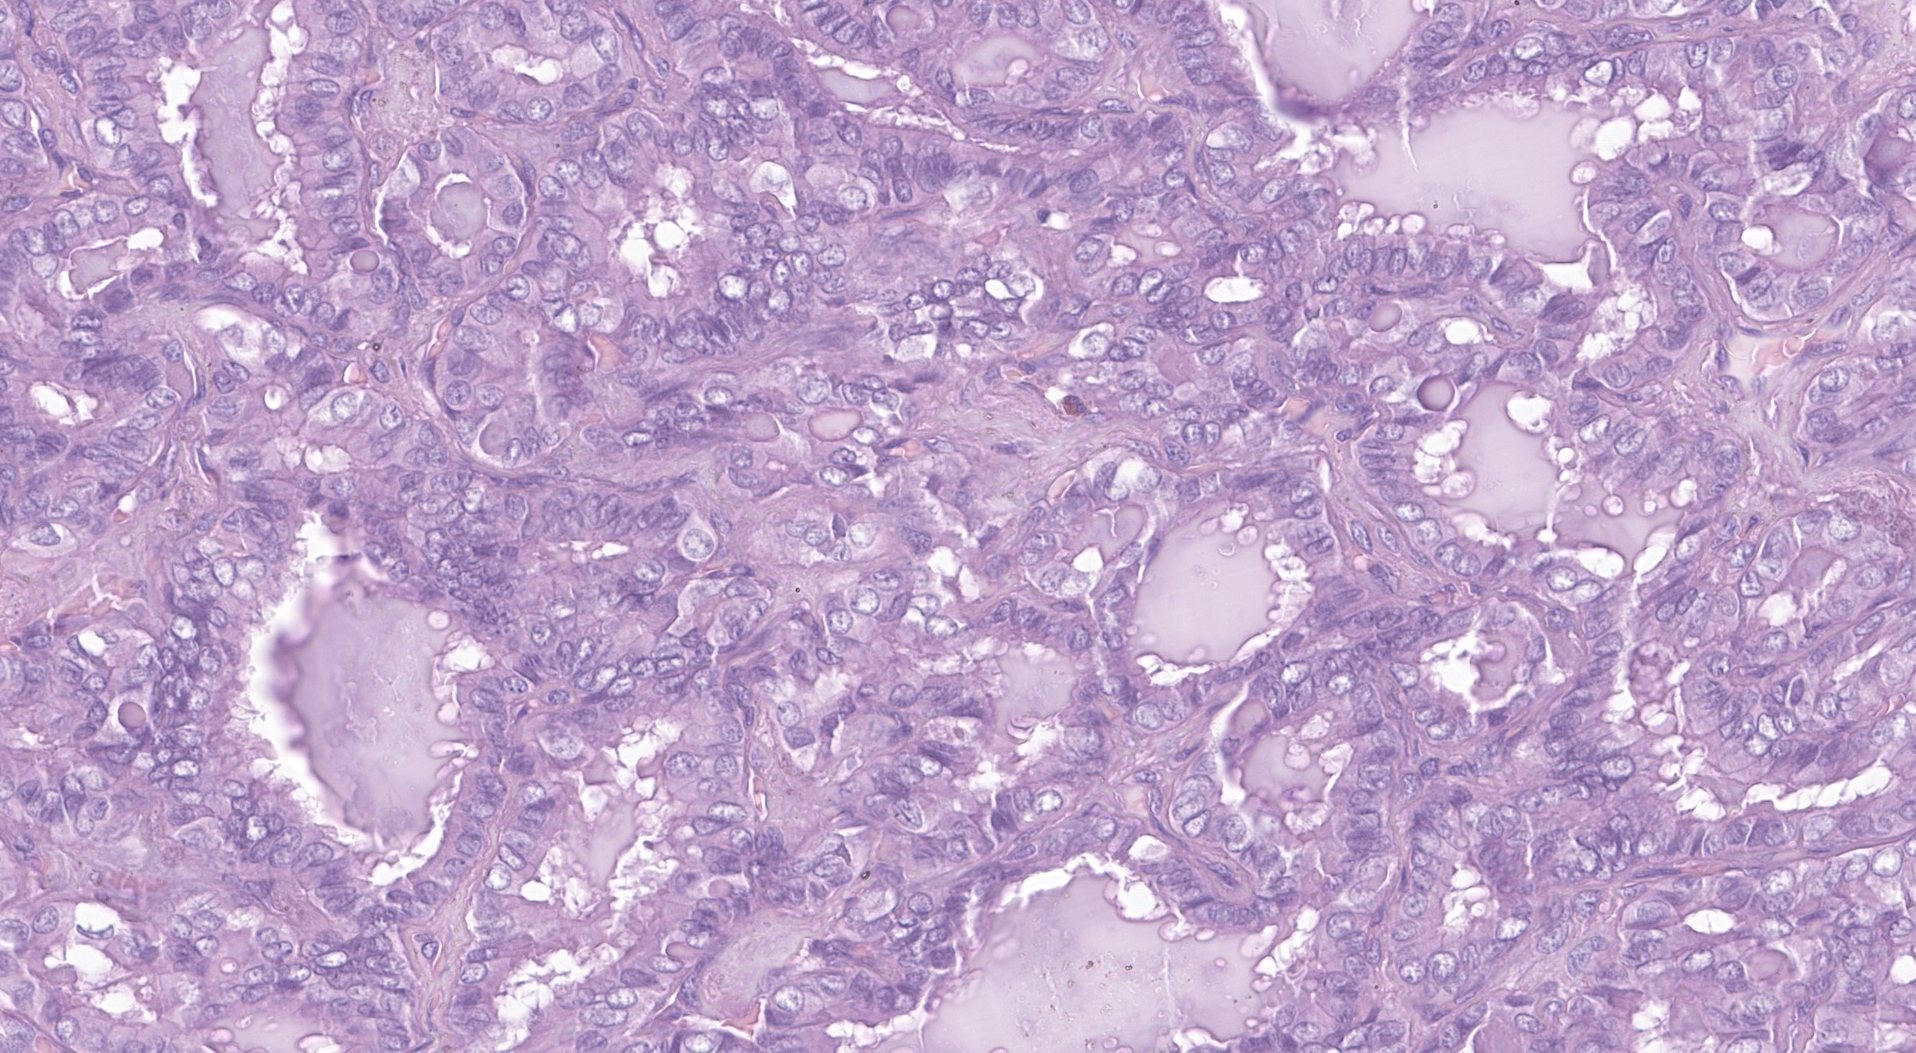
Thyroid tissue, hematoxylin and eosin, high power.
The appearance is that of papillary thyroid carcinoma.